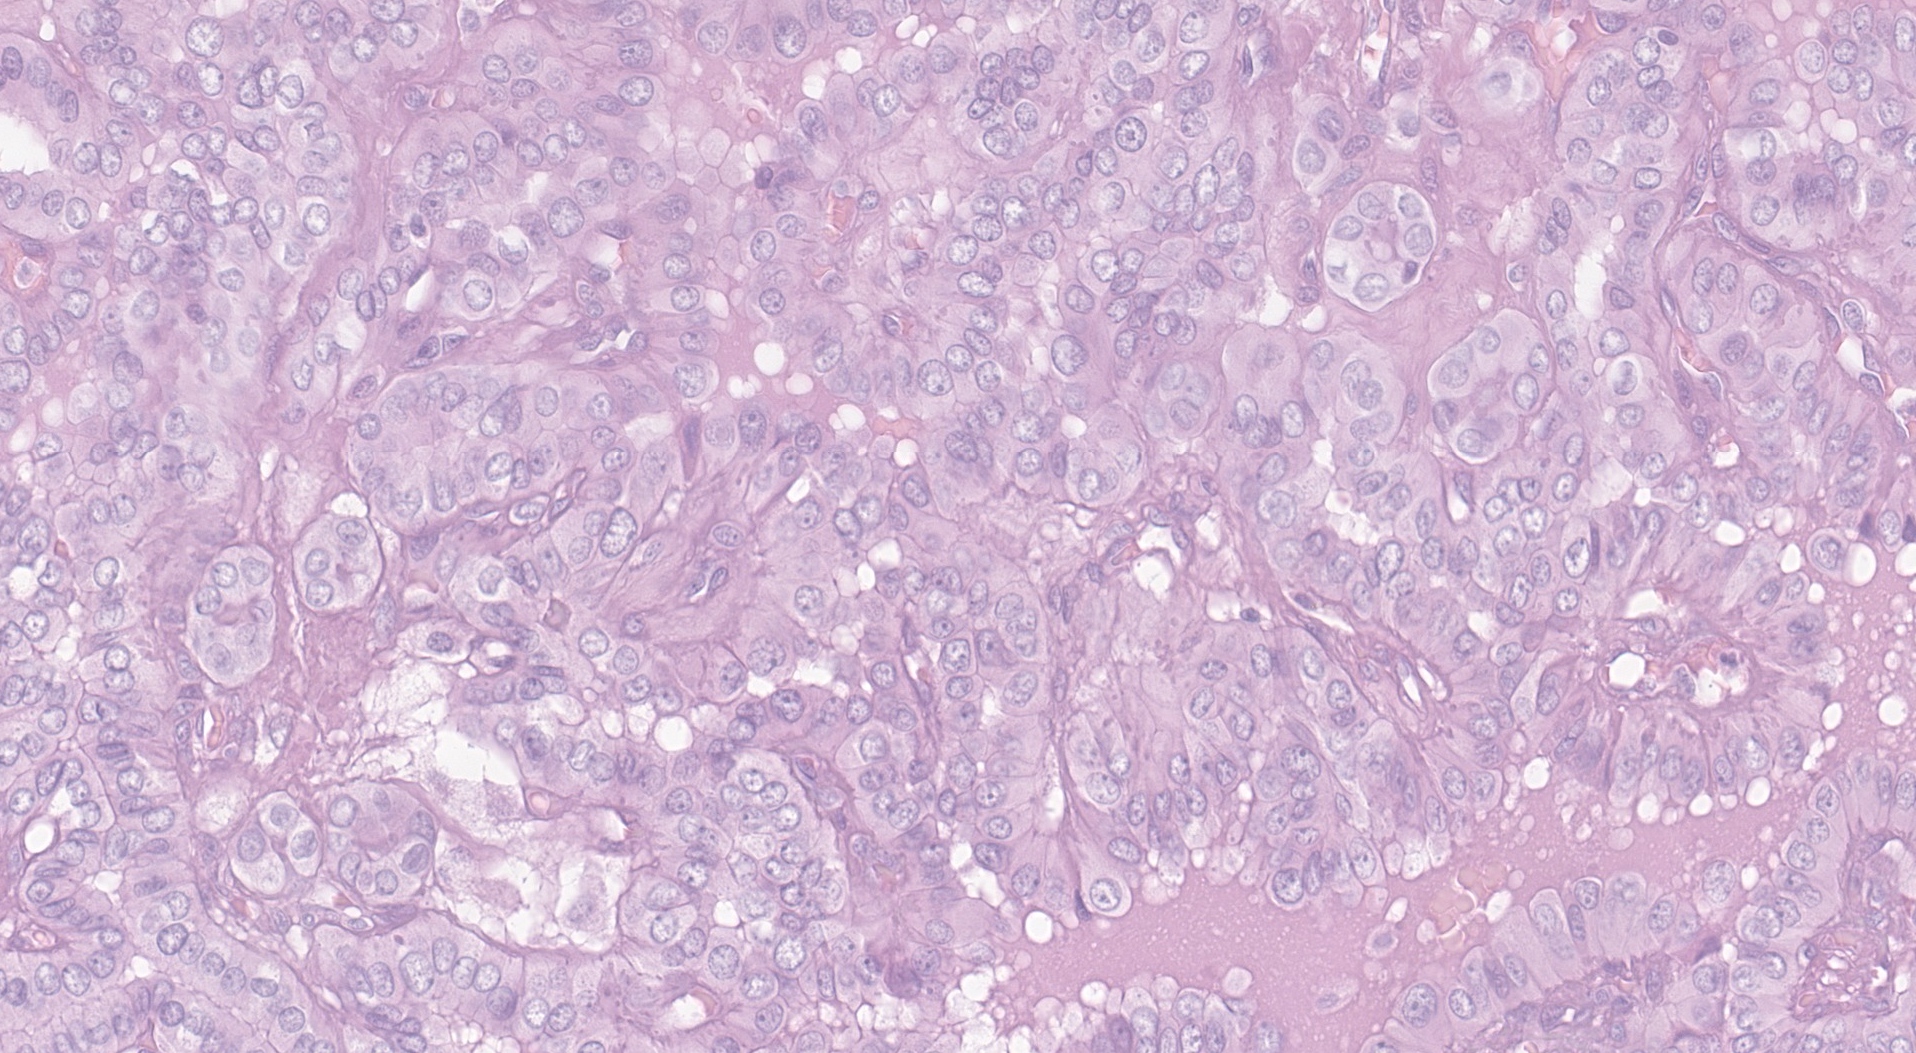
H&E section of a thyroid gland.
The findings are consistent with papillary carcinoma of the thyroid.